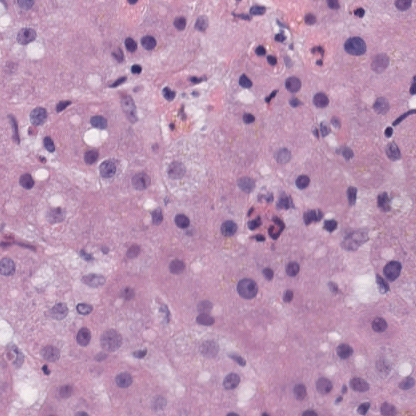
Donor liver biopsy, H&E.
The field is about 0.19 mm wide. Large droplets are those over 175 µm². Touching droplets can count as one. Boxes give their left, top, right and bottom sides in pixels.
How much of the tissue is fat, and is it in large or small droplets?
About 1.9%.
Only small droplets, about 20 in all.